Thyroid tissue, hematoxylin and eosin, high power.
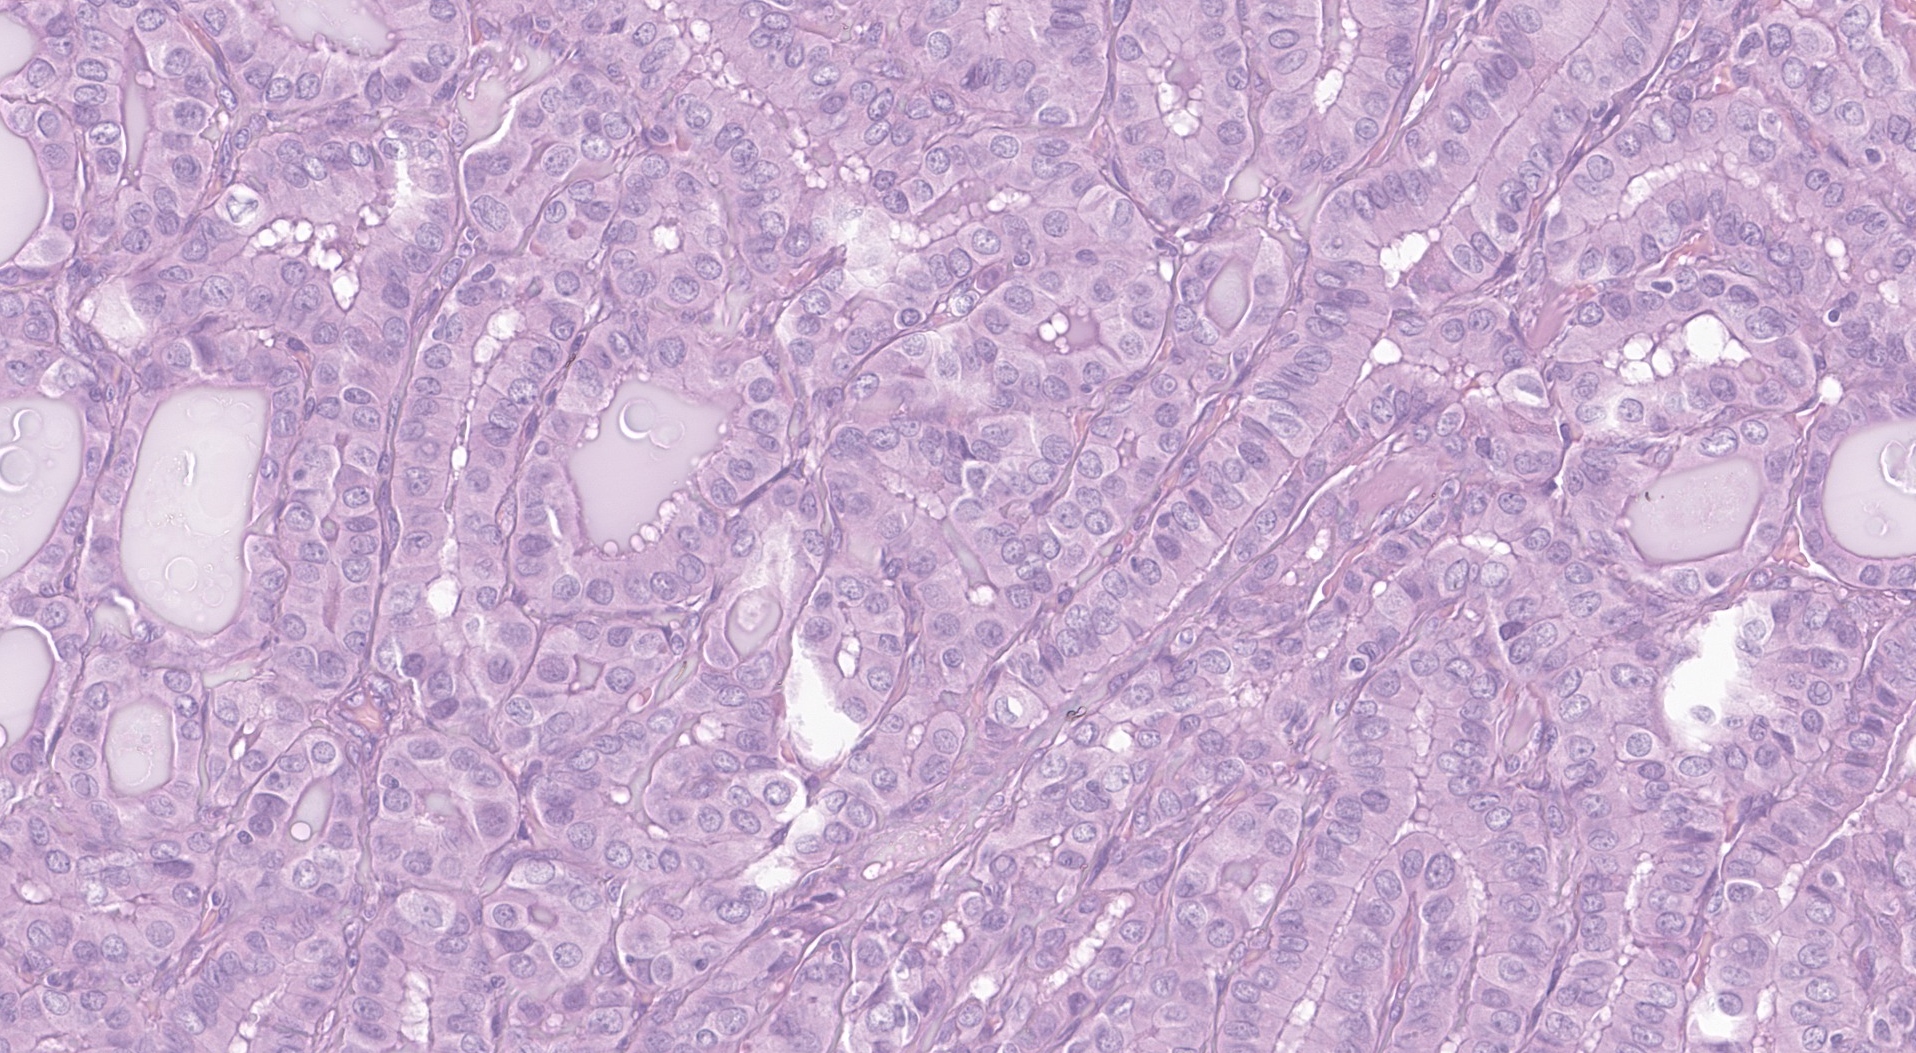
Findings: consistent with papillary carcinoma.